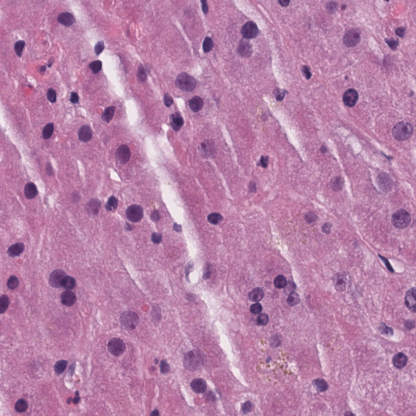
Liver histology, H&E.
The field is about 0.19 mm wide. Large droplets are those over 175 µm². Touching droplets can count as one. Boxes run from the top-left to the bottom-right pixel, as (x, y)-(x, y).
No steatosis in this field.